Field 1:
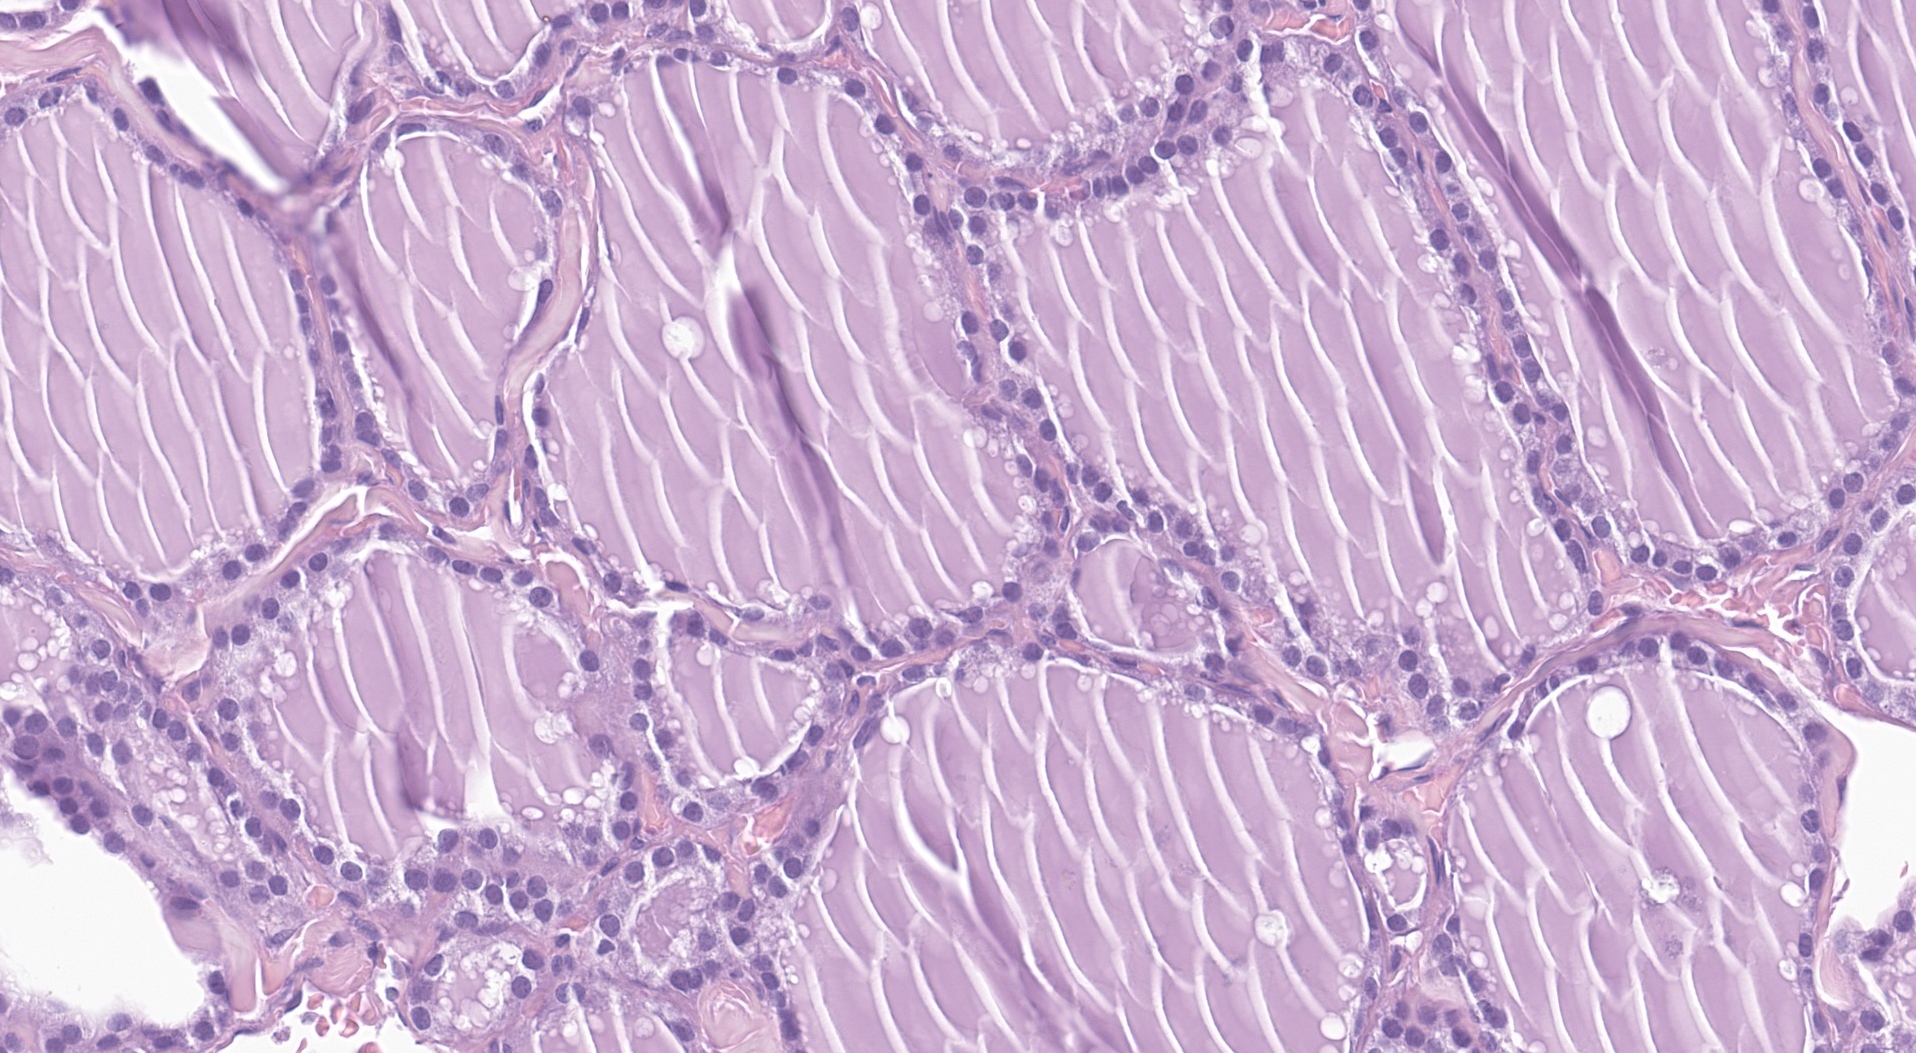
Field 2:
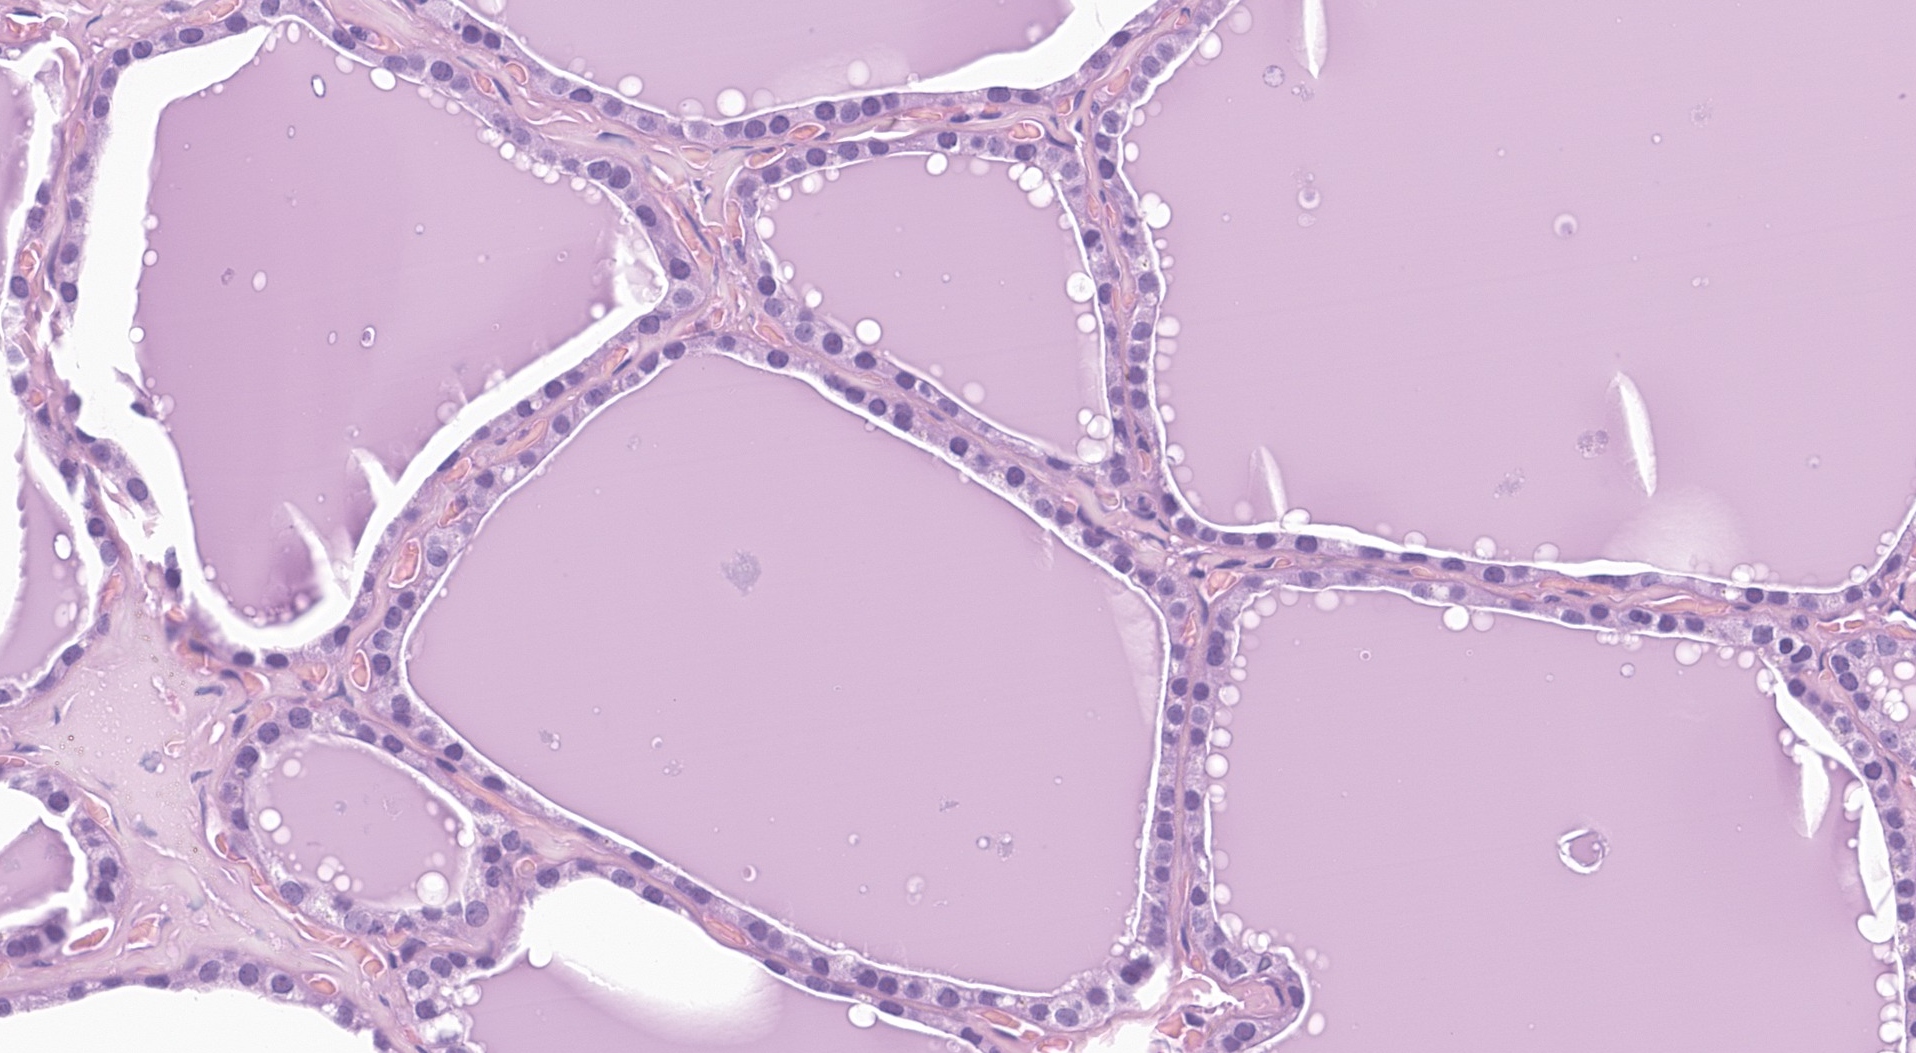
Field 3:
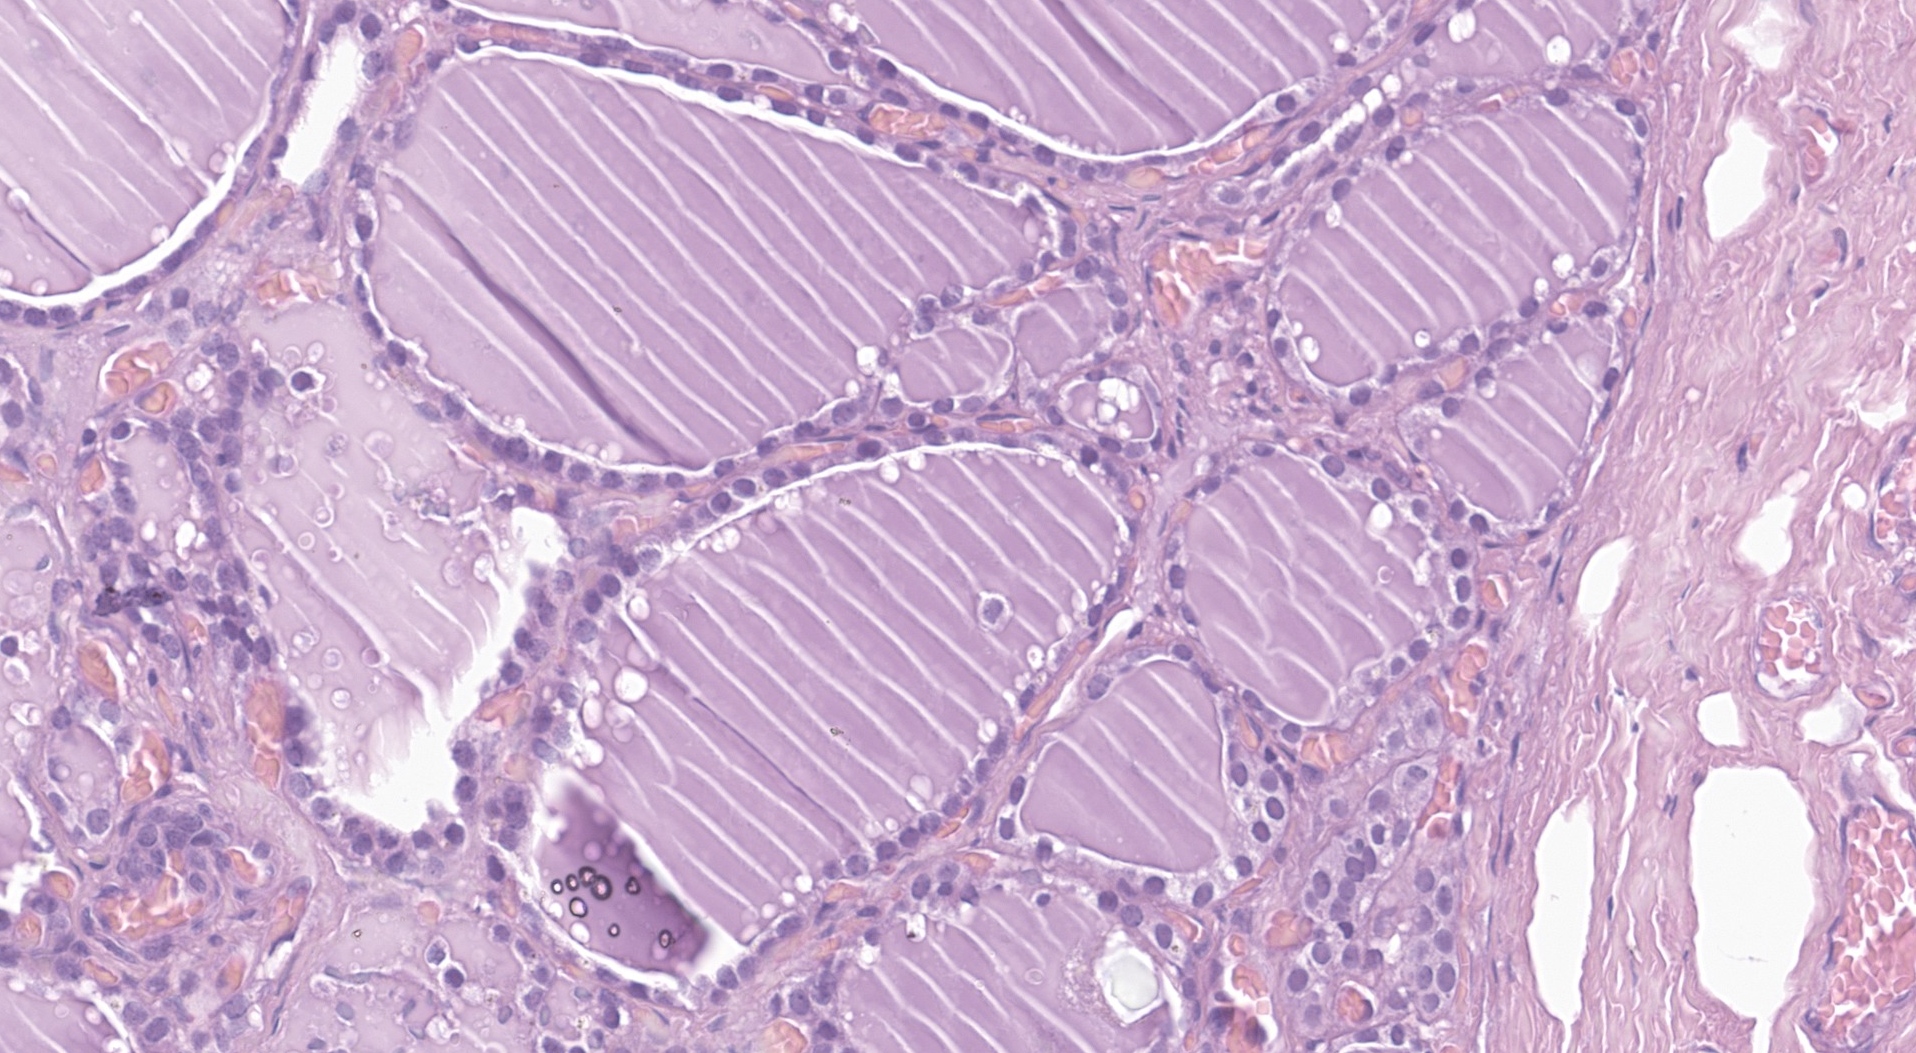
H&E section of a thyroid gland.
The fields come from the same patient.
Field 1: no features of papillary thyroid carcinoma.
Field 2: no features of papillary thyroid carcinoma.
Field 3: no features of papillary thyroid carcinoma.